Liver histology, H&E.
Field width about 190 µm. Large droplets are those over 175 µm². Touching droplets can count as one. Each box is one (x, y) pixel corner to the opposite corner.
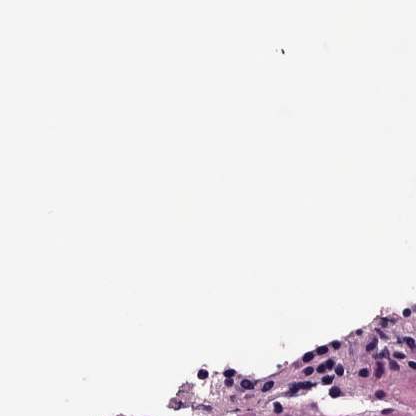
No steatosis in this field.